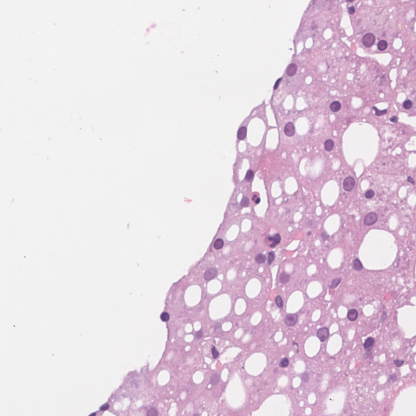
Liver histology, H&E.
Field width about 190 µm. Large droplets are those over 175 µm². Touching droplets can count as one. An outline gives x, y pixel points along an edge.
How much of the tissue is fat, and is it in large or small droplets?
About 16%.
Mostly small droplets by area: 2 large fat droplets (about 3% of the tissue) and about 75 small fat droplets.